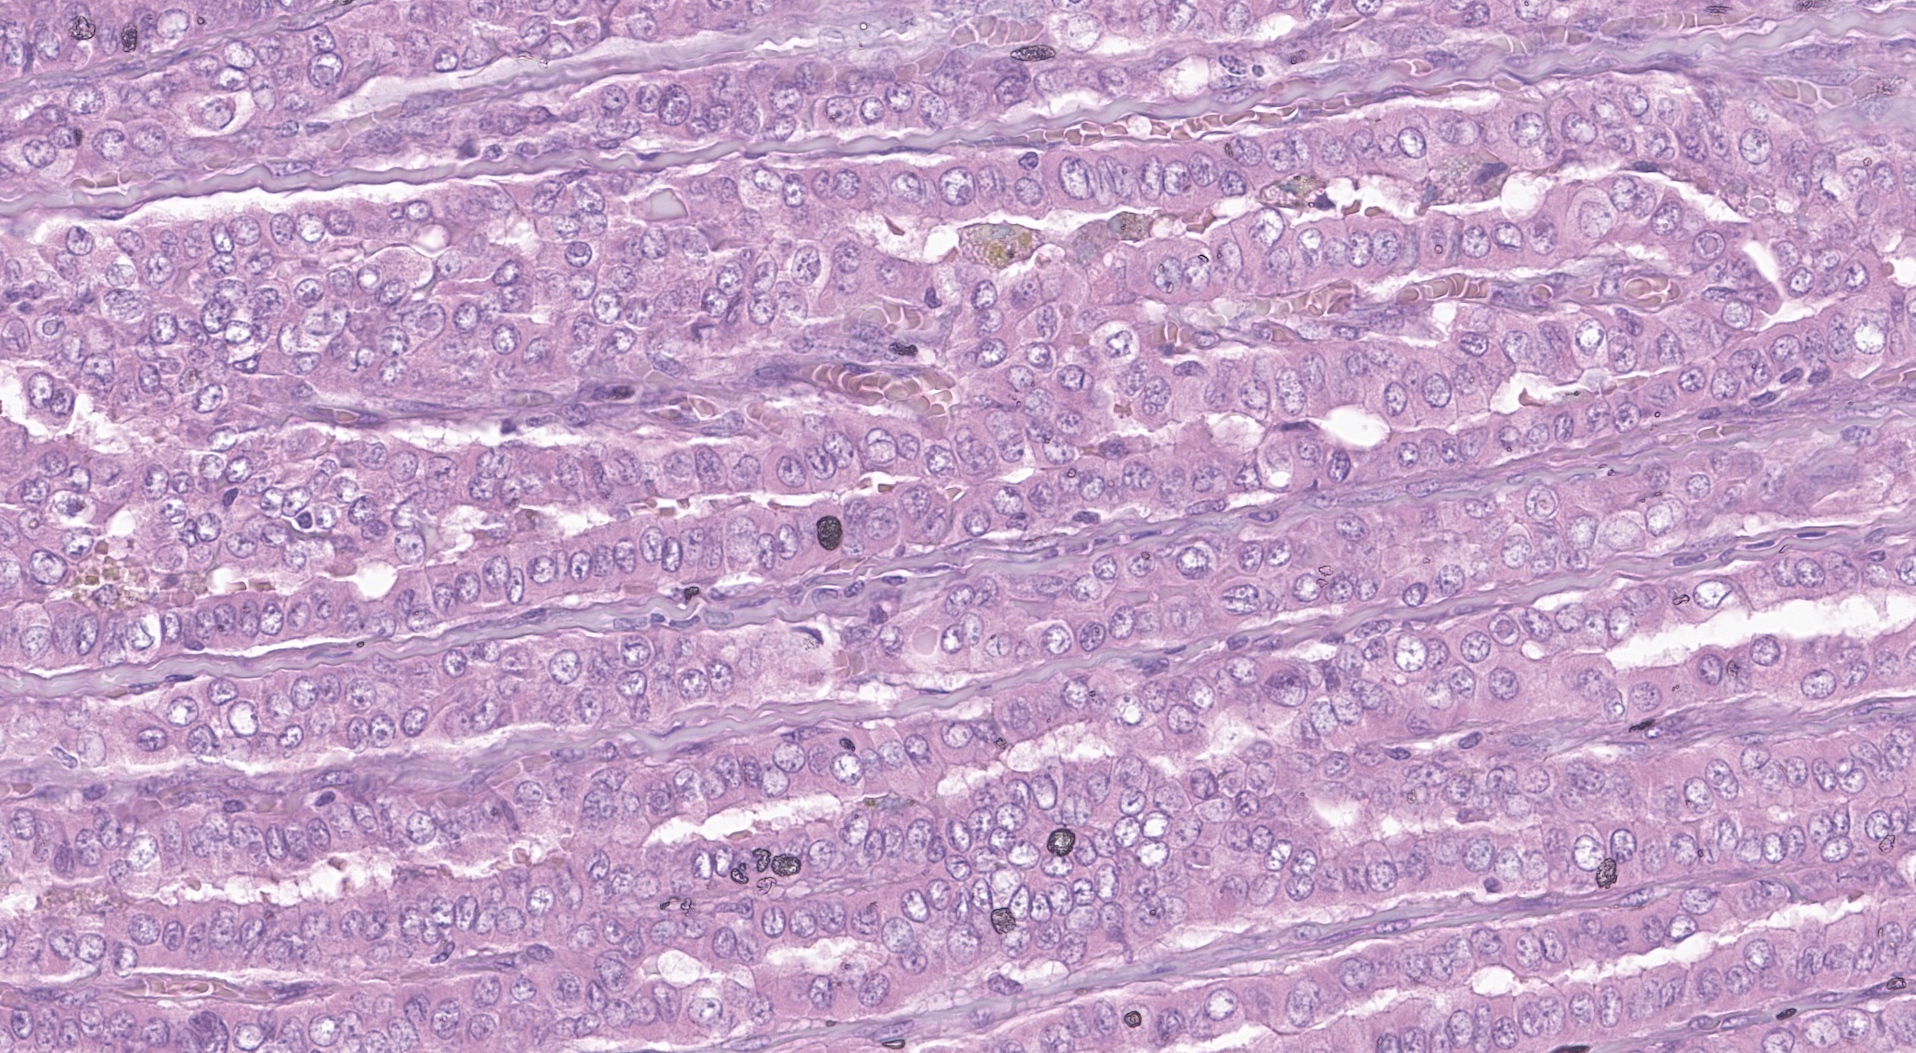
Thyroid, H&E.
Findings: features of papillary thyroid carcinoma.